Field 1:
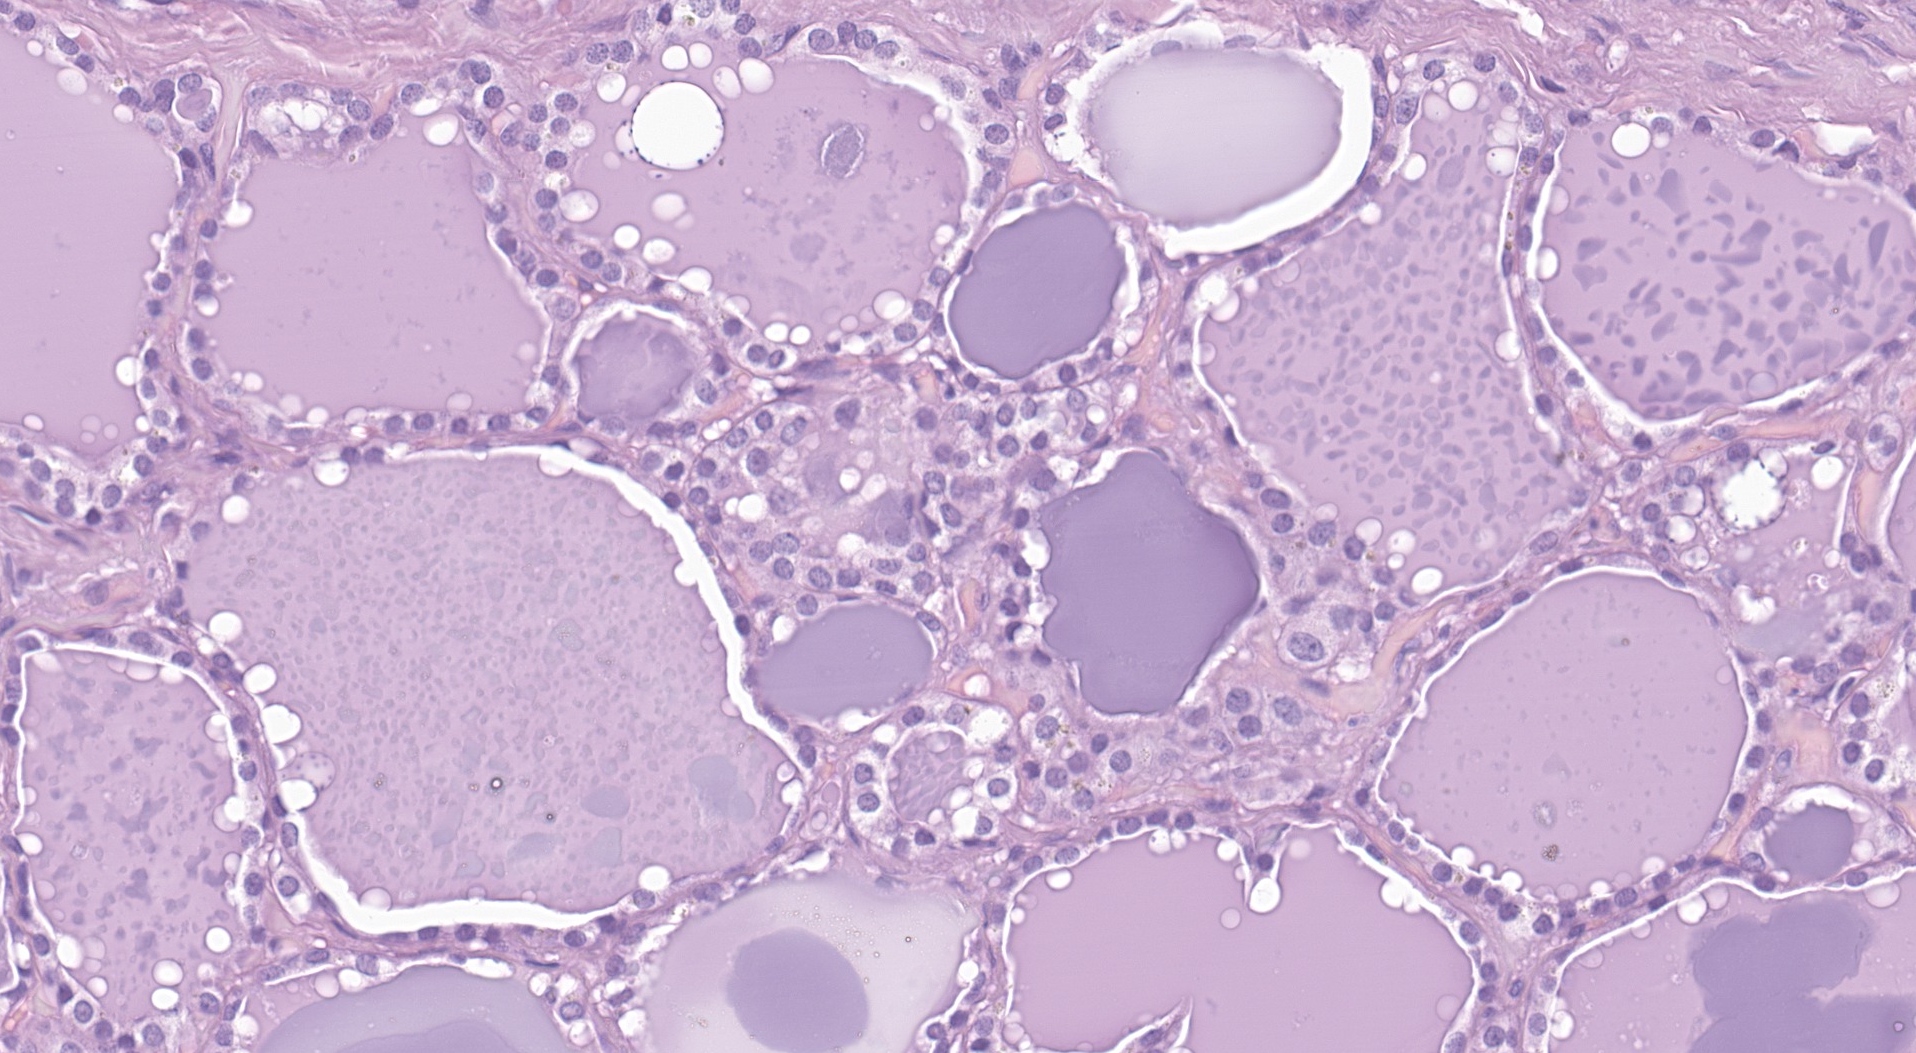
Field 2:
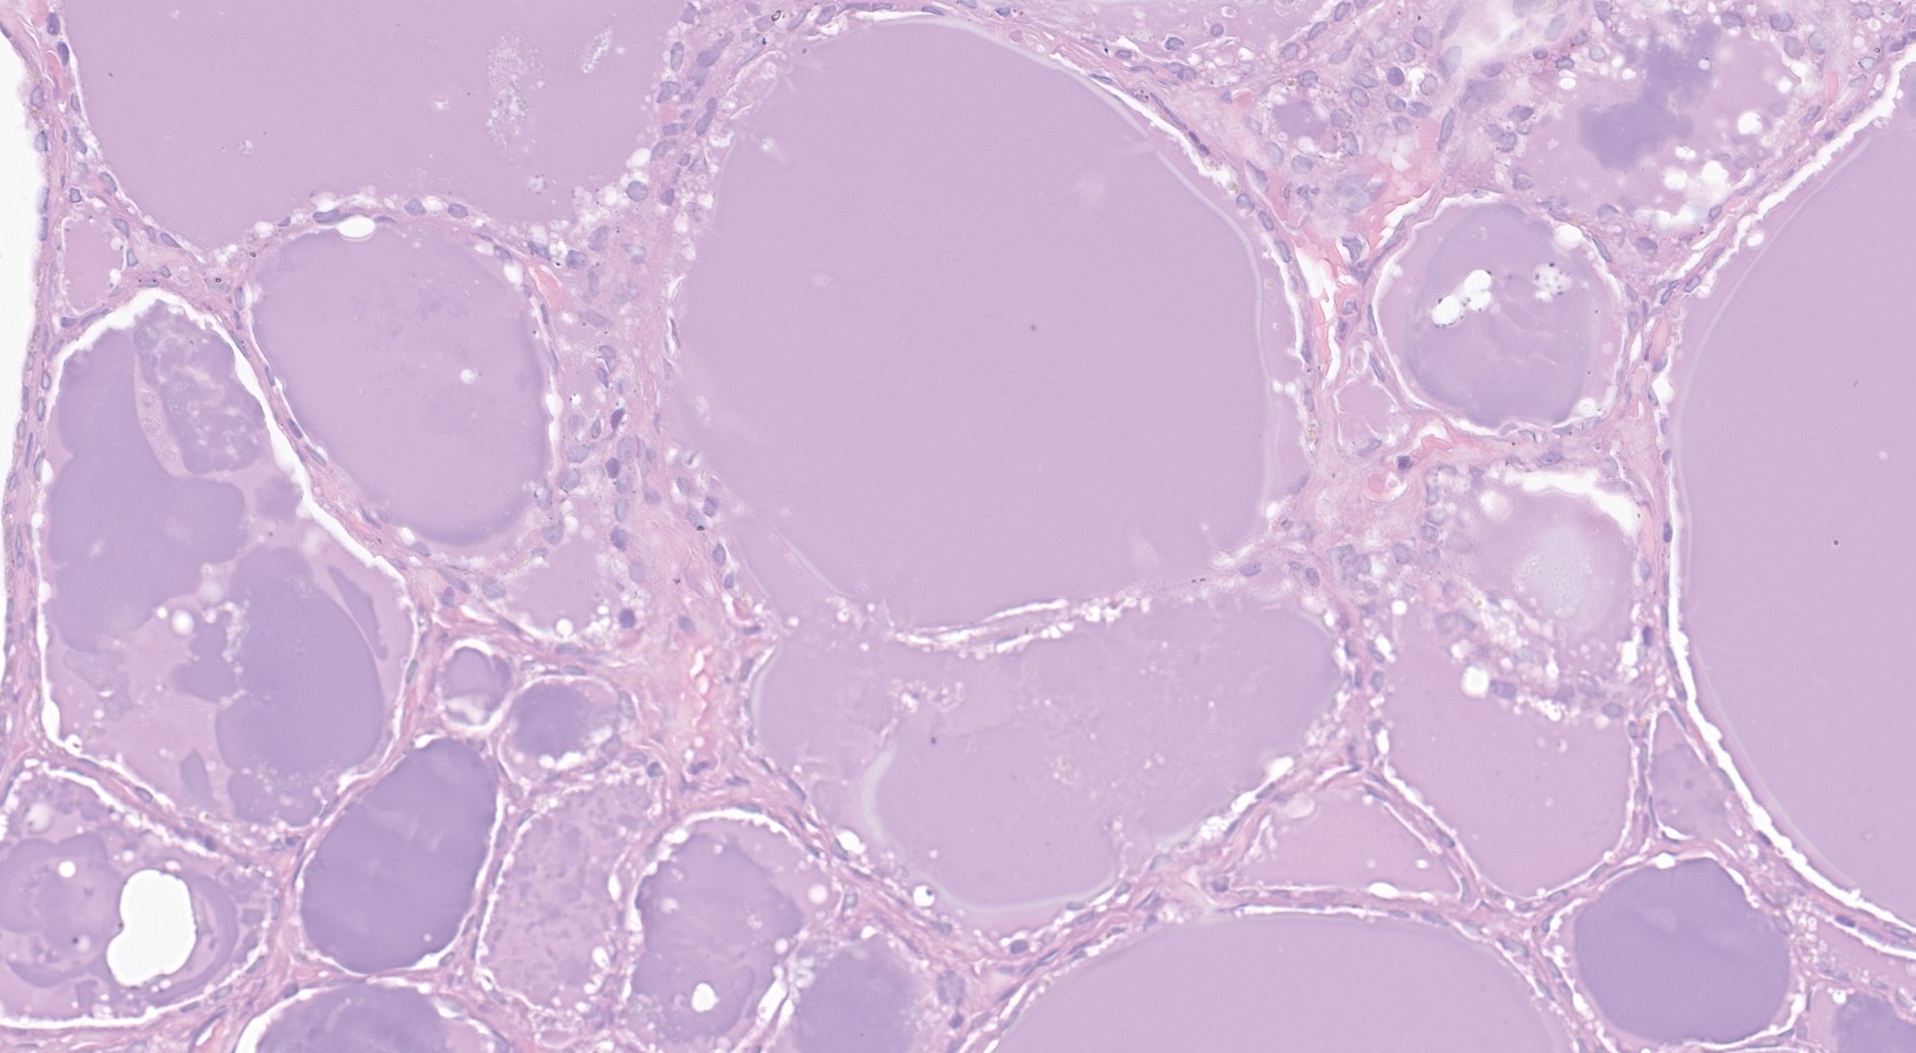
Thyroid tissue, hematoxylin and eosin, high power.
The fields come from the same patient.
Field 1: thyroid tissue without features of papillary carcinoma.
Field 2: thyroid tissue without features of papillary carcinoma.